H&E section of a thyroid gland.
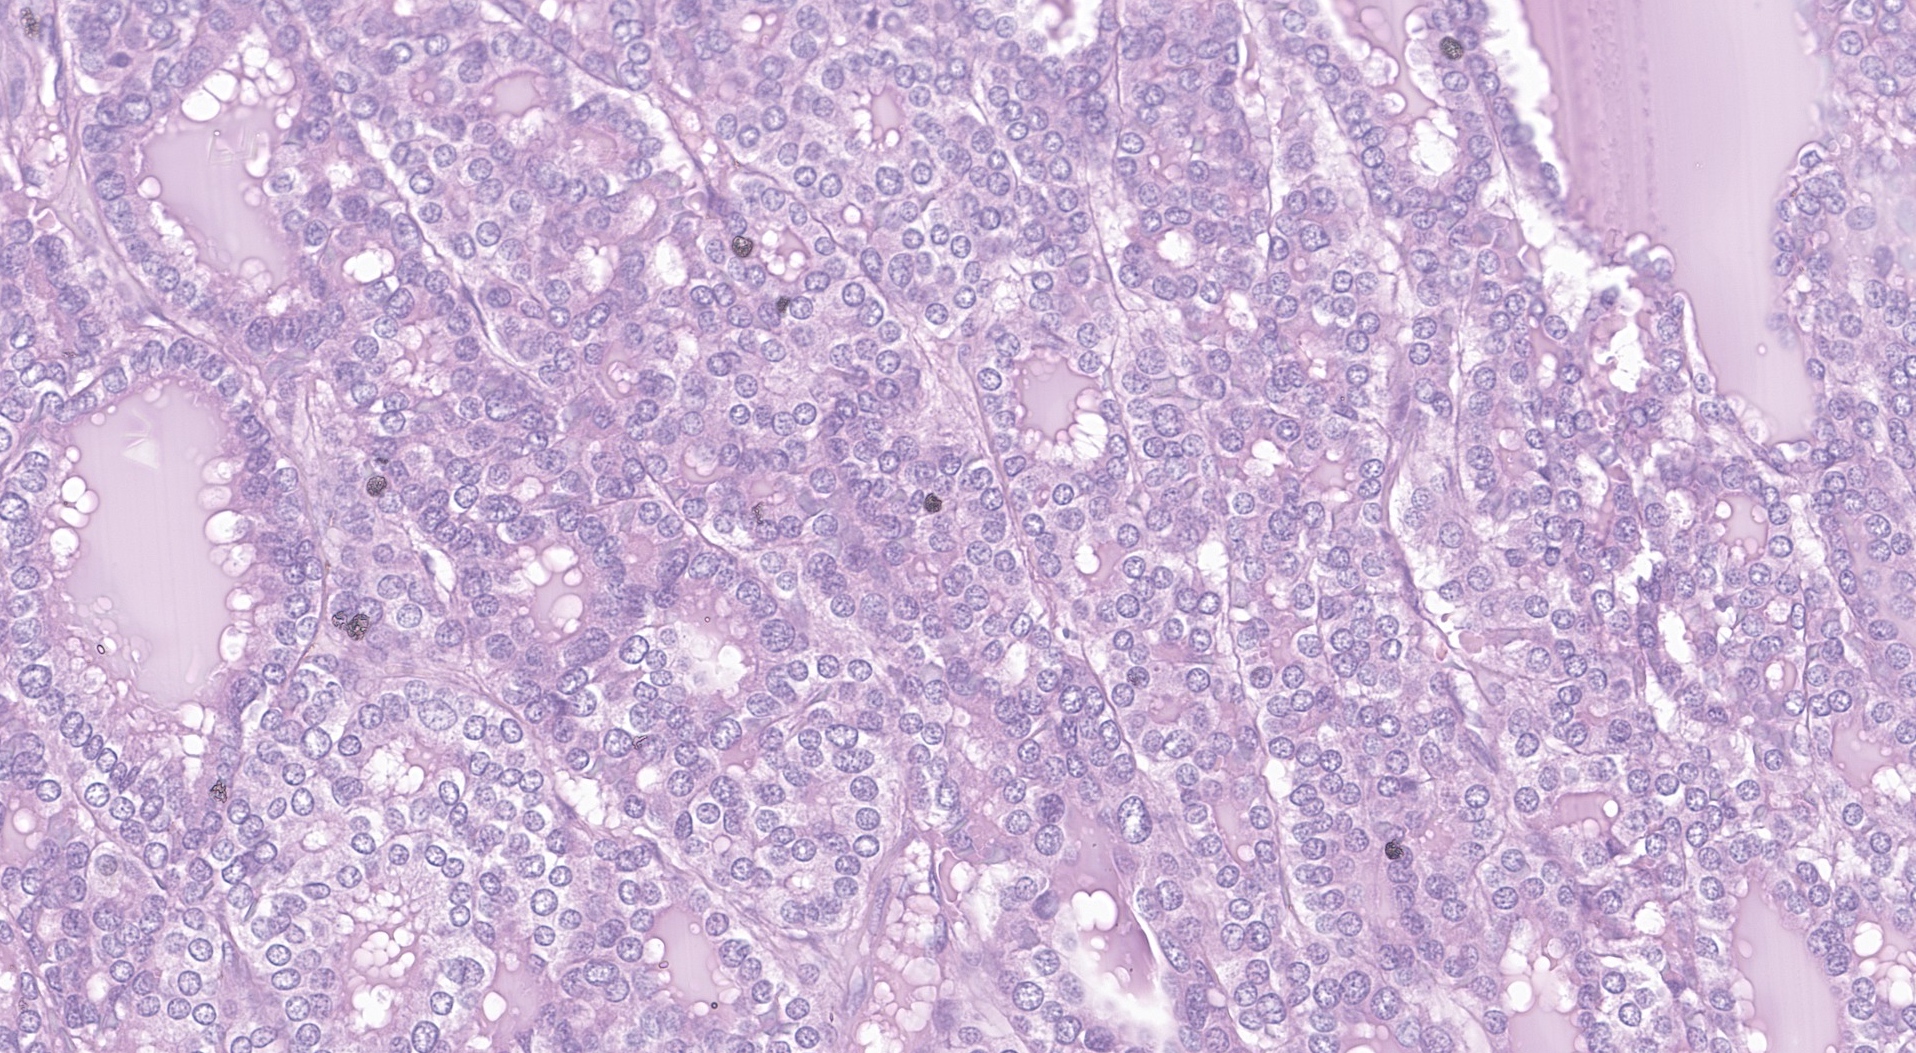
The appearance is that of papillary thyroid carcinoma.